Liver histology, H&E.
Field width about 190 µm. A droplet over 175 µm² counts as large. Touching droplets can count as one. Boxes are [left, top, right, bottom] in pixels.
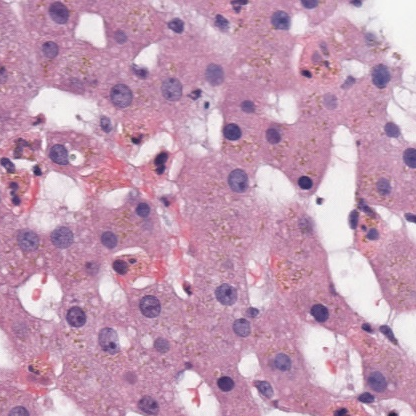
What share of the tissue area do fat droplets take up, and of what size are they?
About 0.7%.
Only small droplets, about 15 in all.